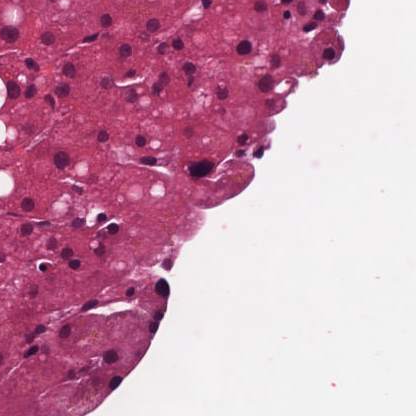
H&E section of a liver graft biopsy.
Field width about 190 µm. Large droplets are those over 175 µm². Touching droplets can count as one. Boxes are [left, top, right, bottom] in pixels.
Fat droplets take up about 1.9% of the tissue in this field, only small droplets, about 15 in all.